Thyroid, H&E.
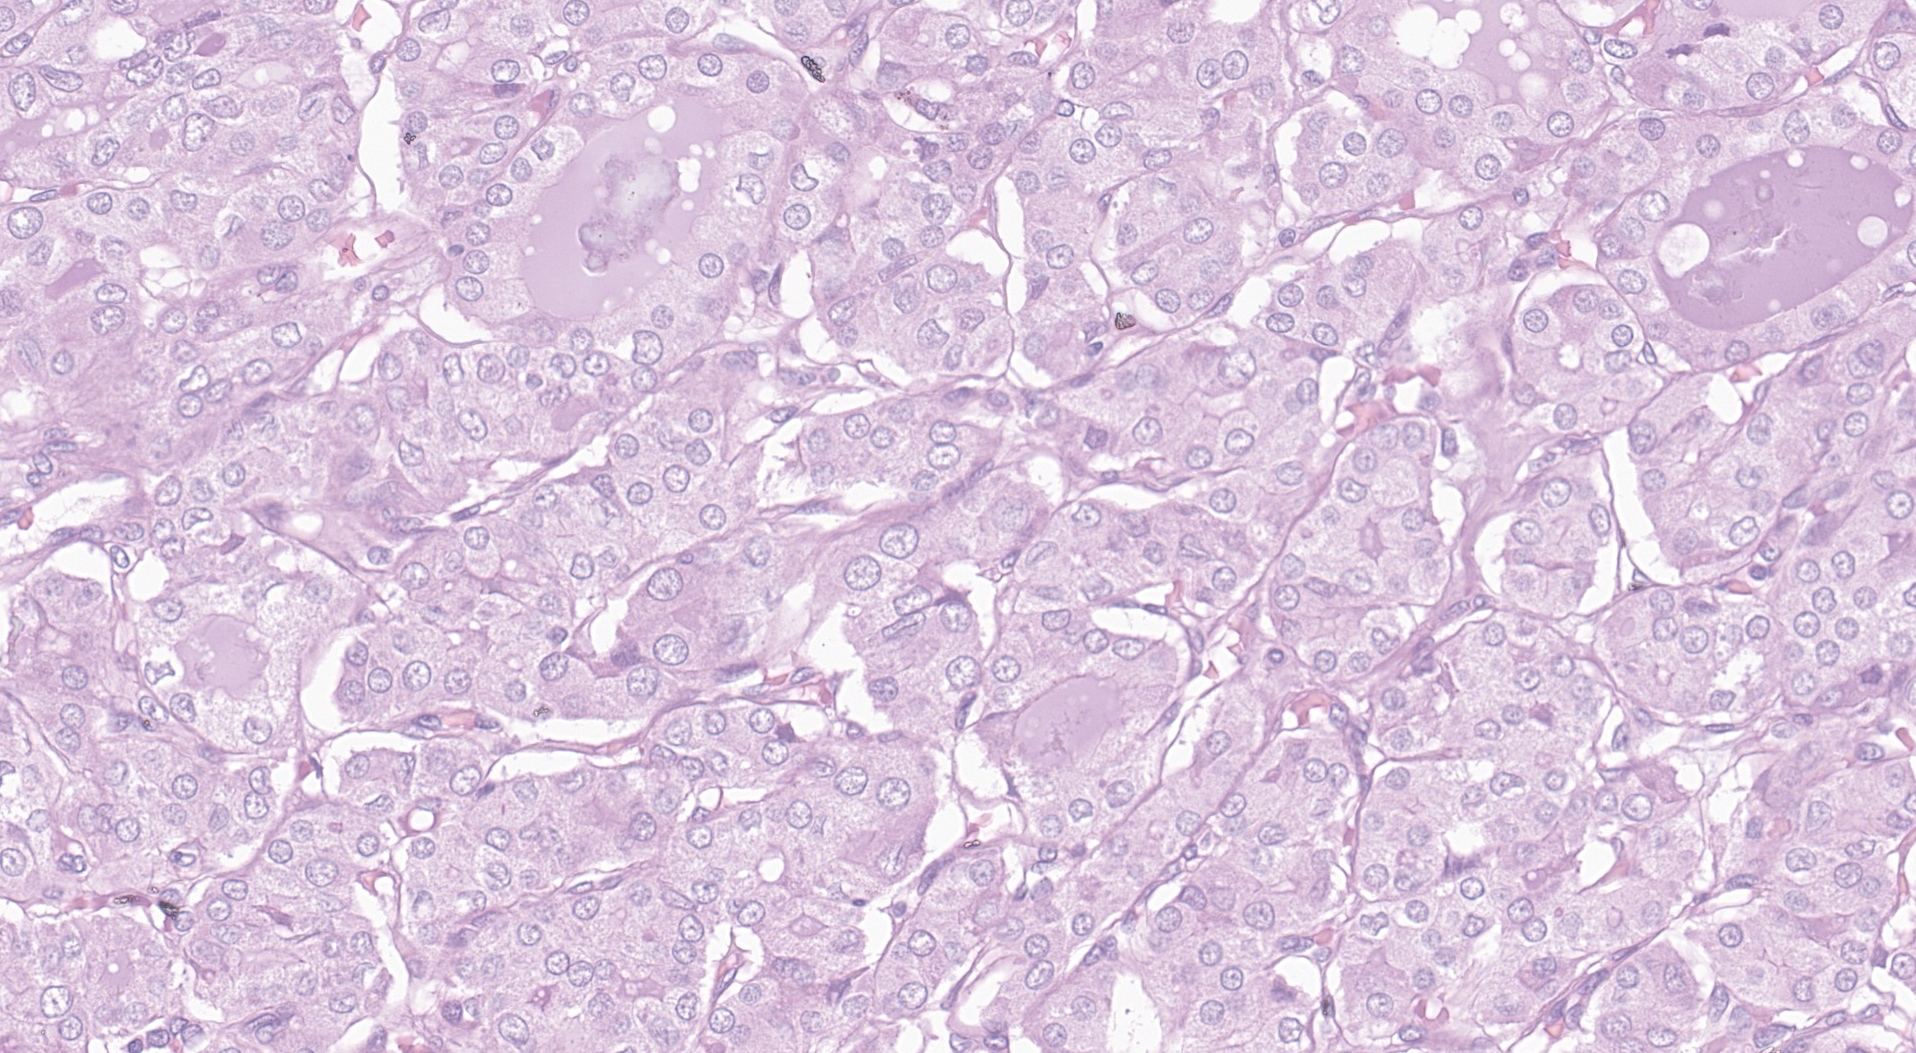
Findings: consistent with papillary carcinoma.